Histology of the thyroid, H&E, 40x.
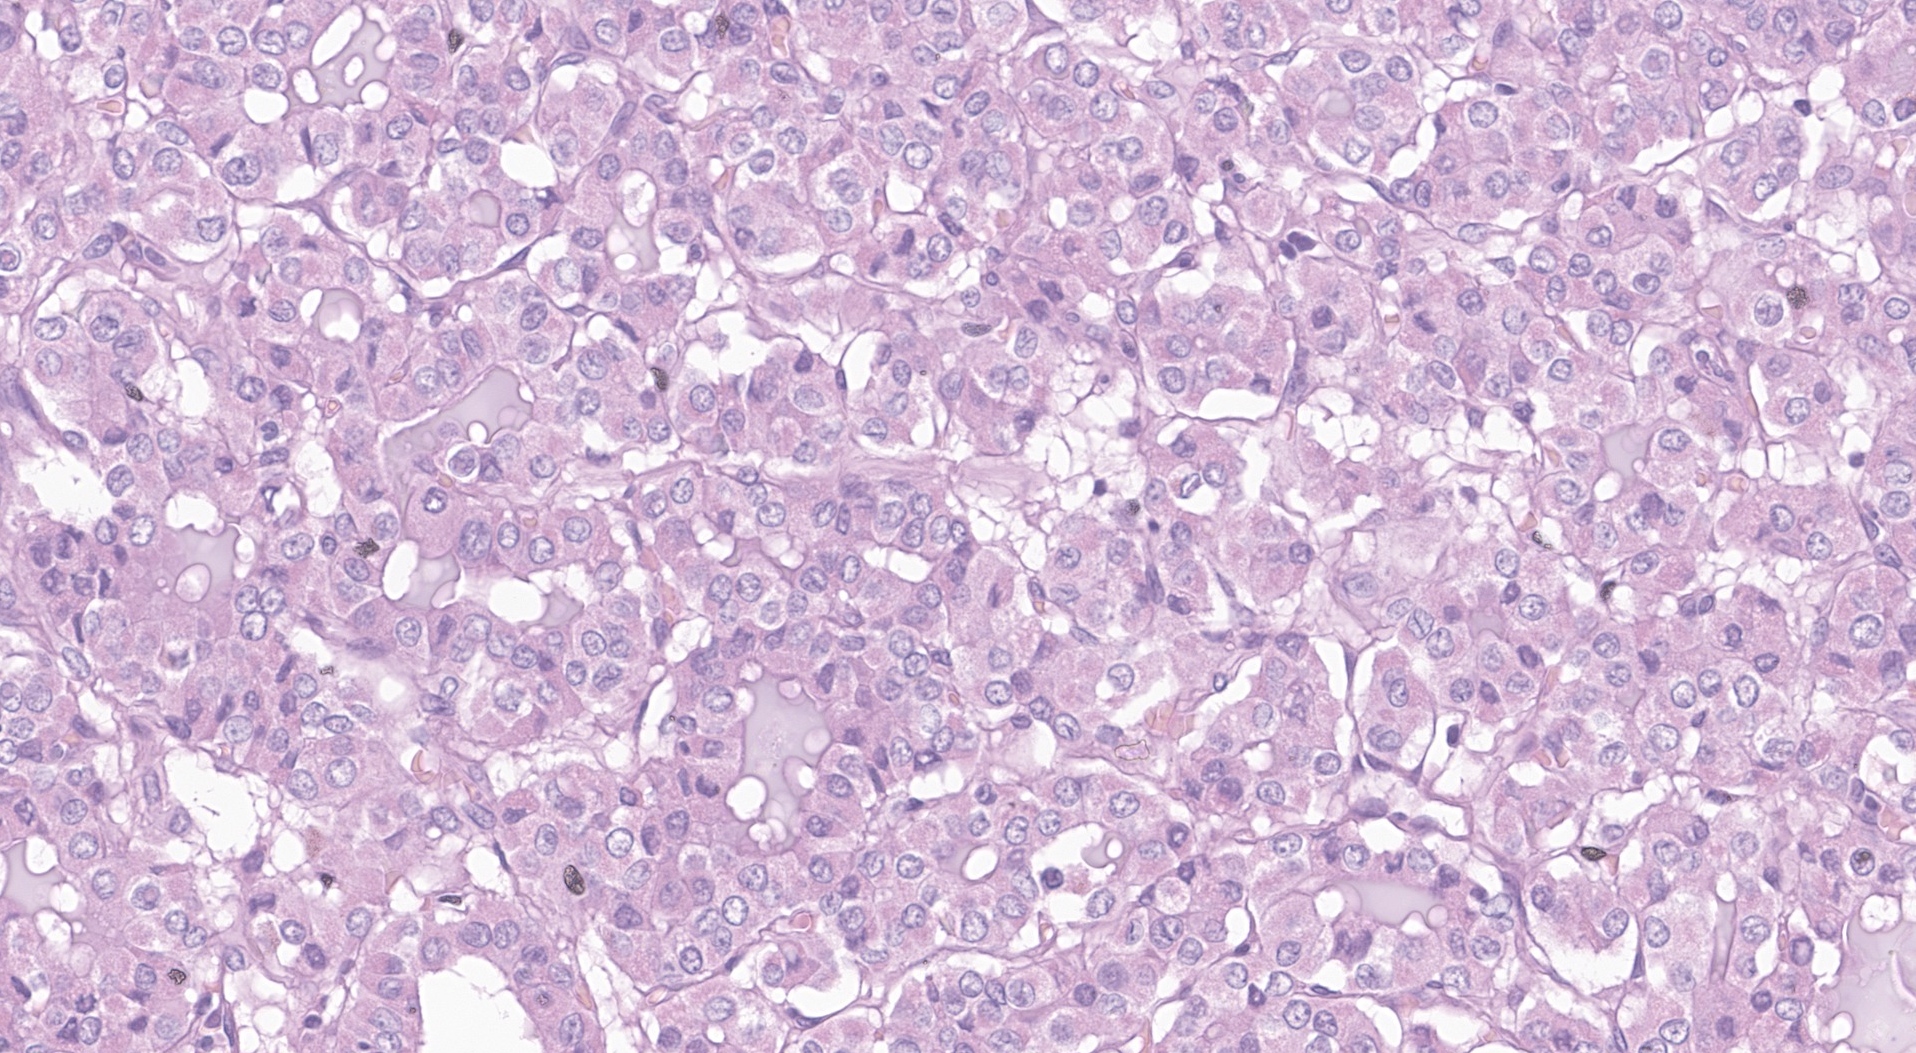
The tissue shows features of papillary thyroid carcinoma.